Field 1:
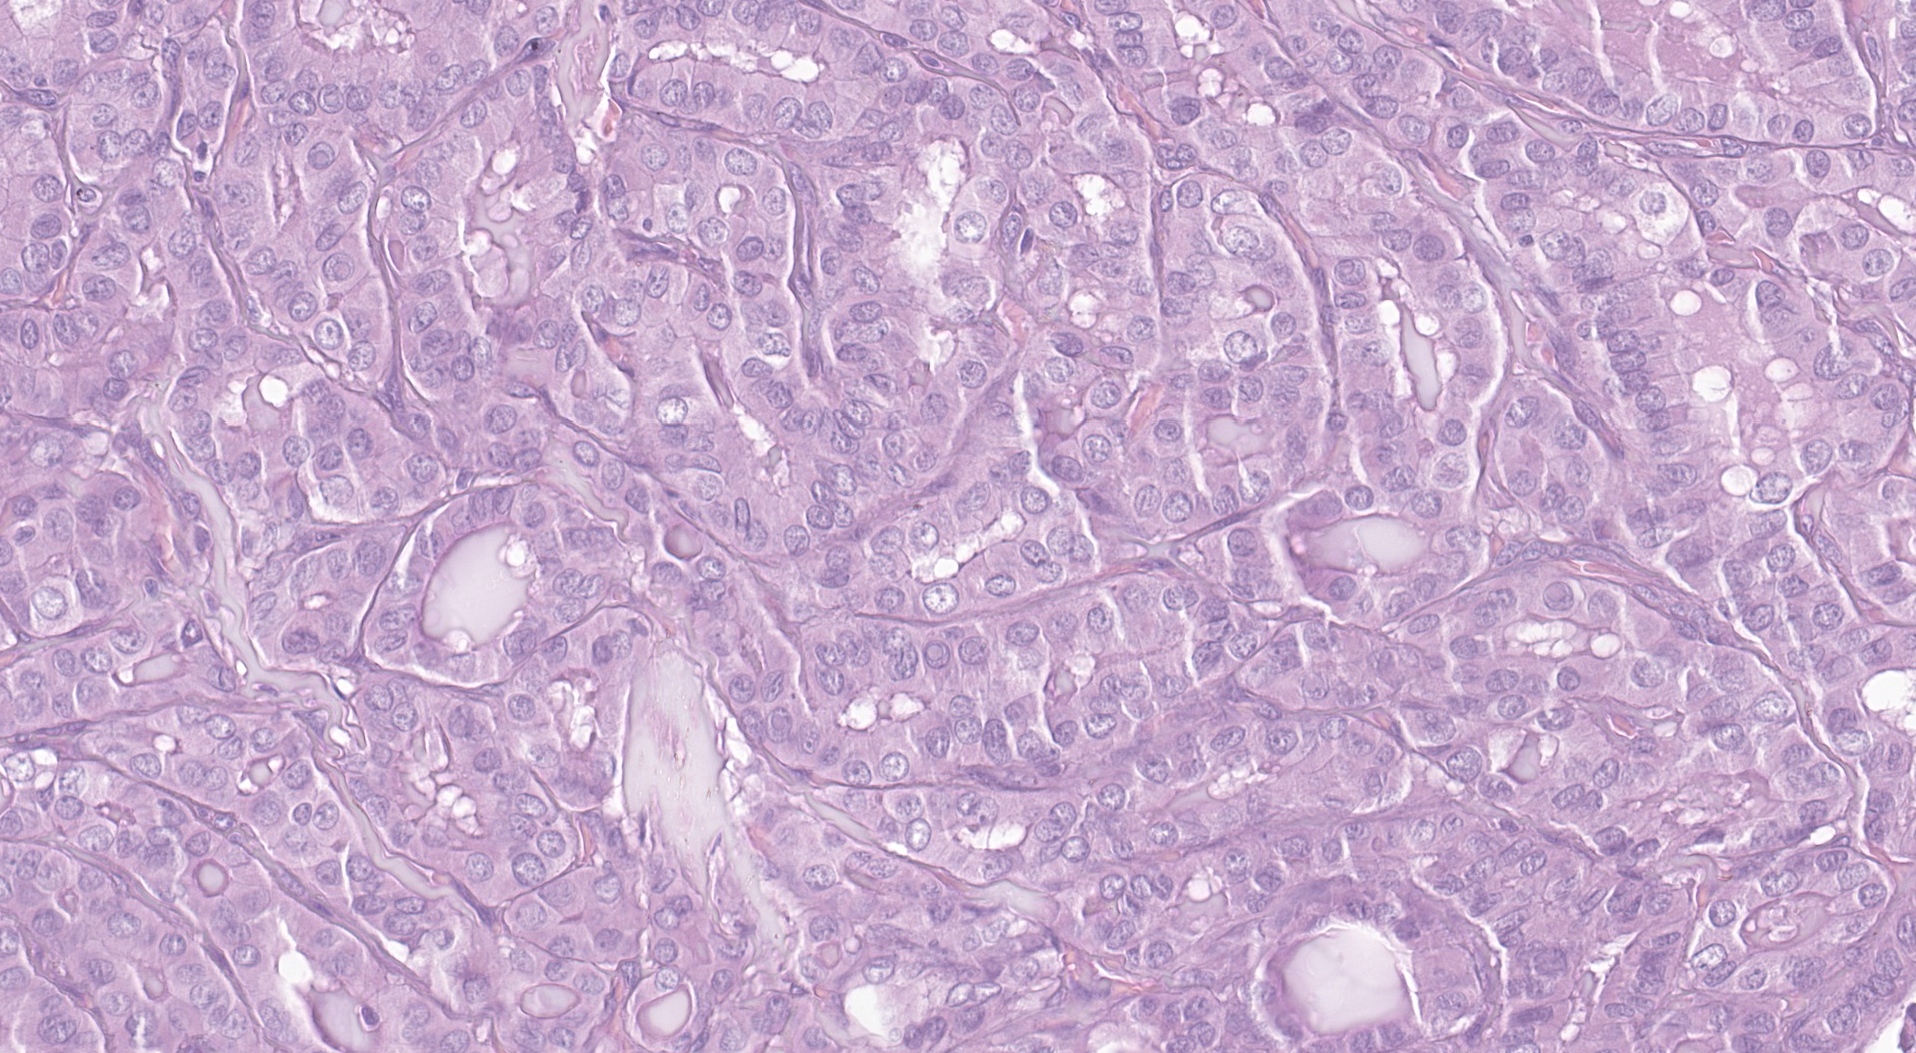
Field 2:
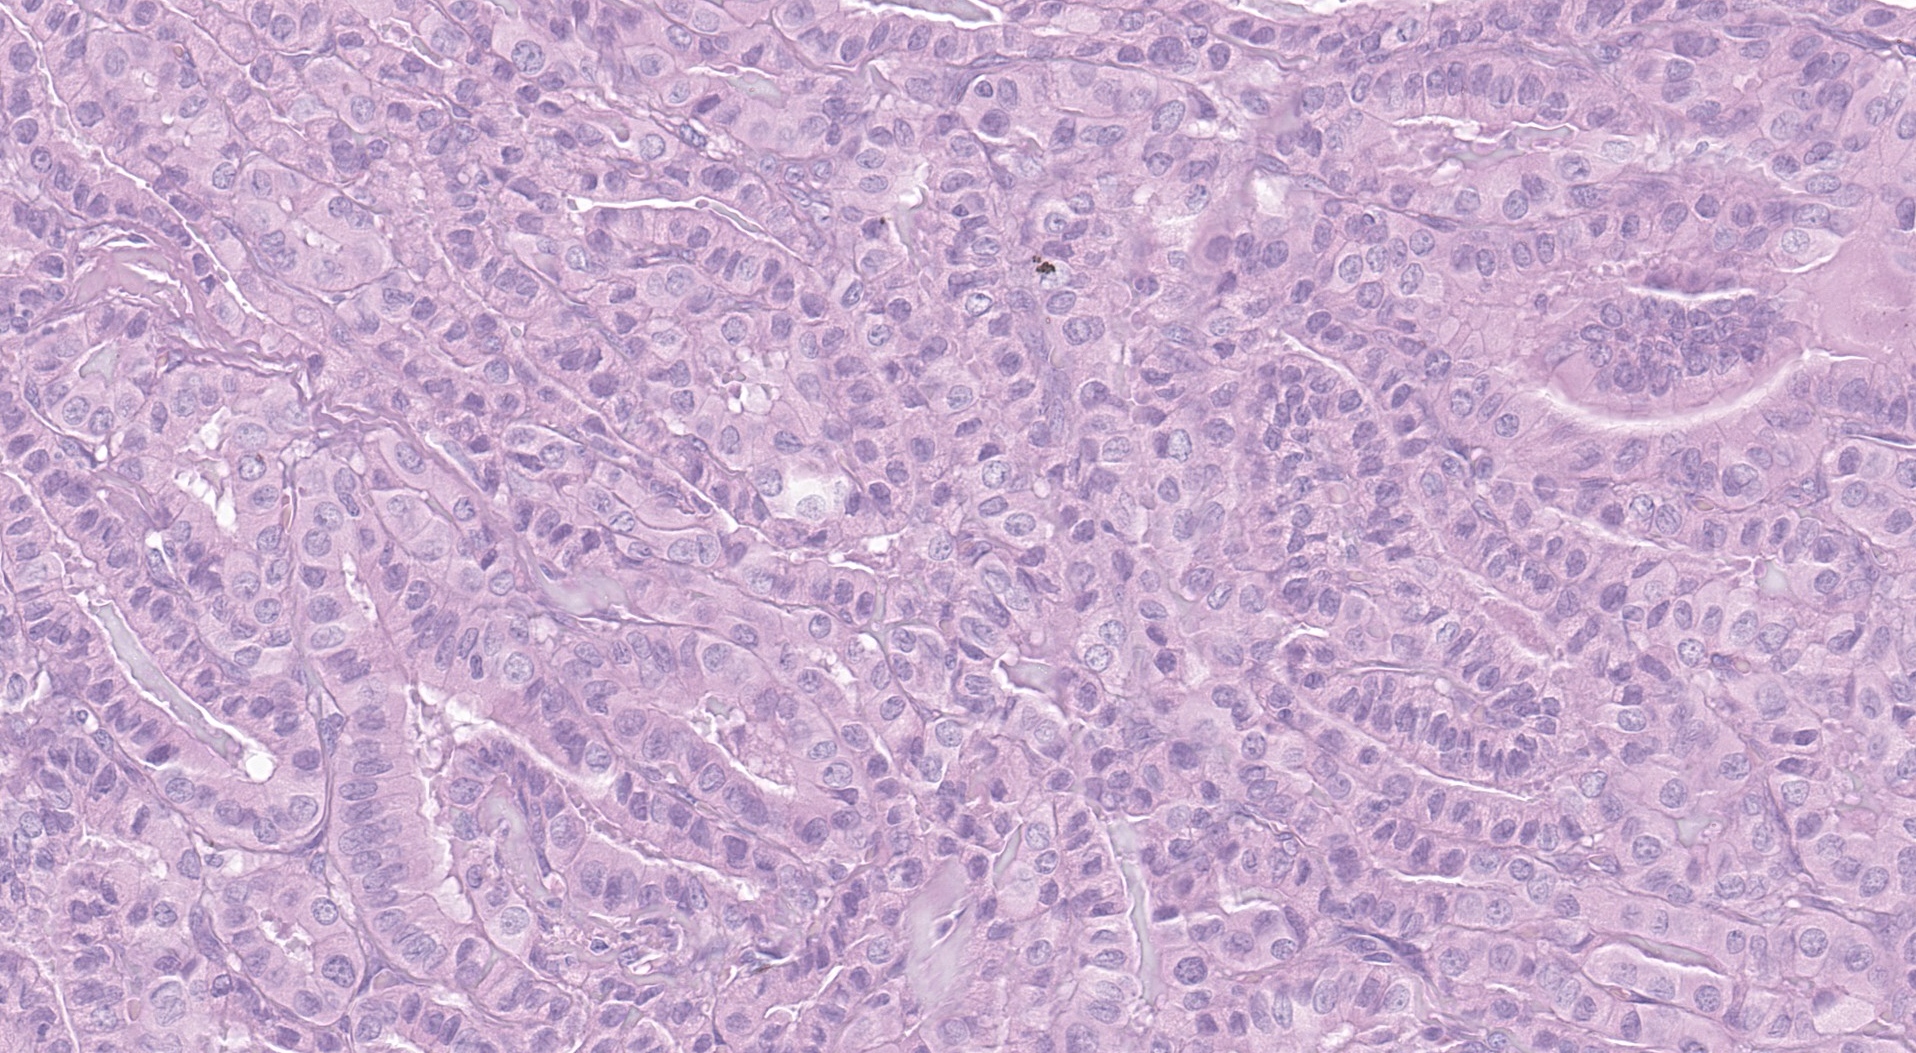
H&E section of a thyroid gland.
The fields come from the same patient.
Microscopy: consistent with papillary carcinoma.